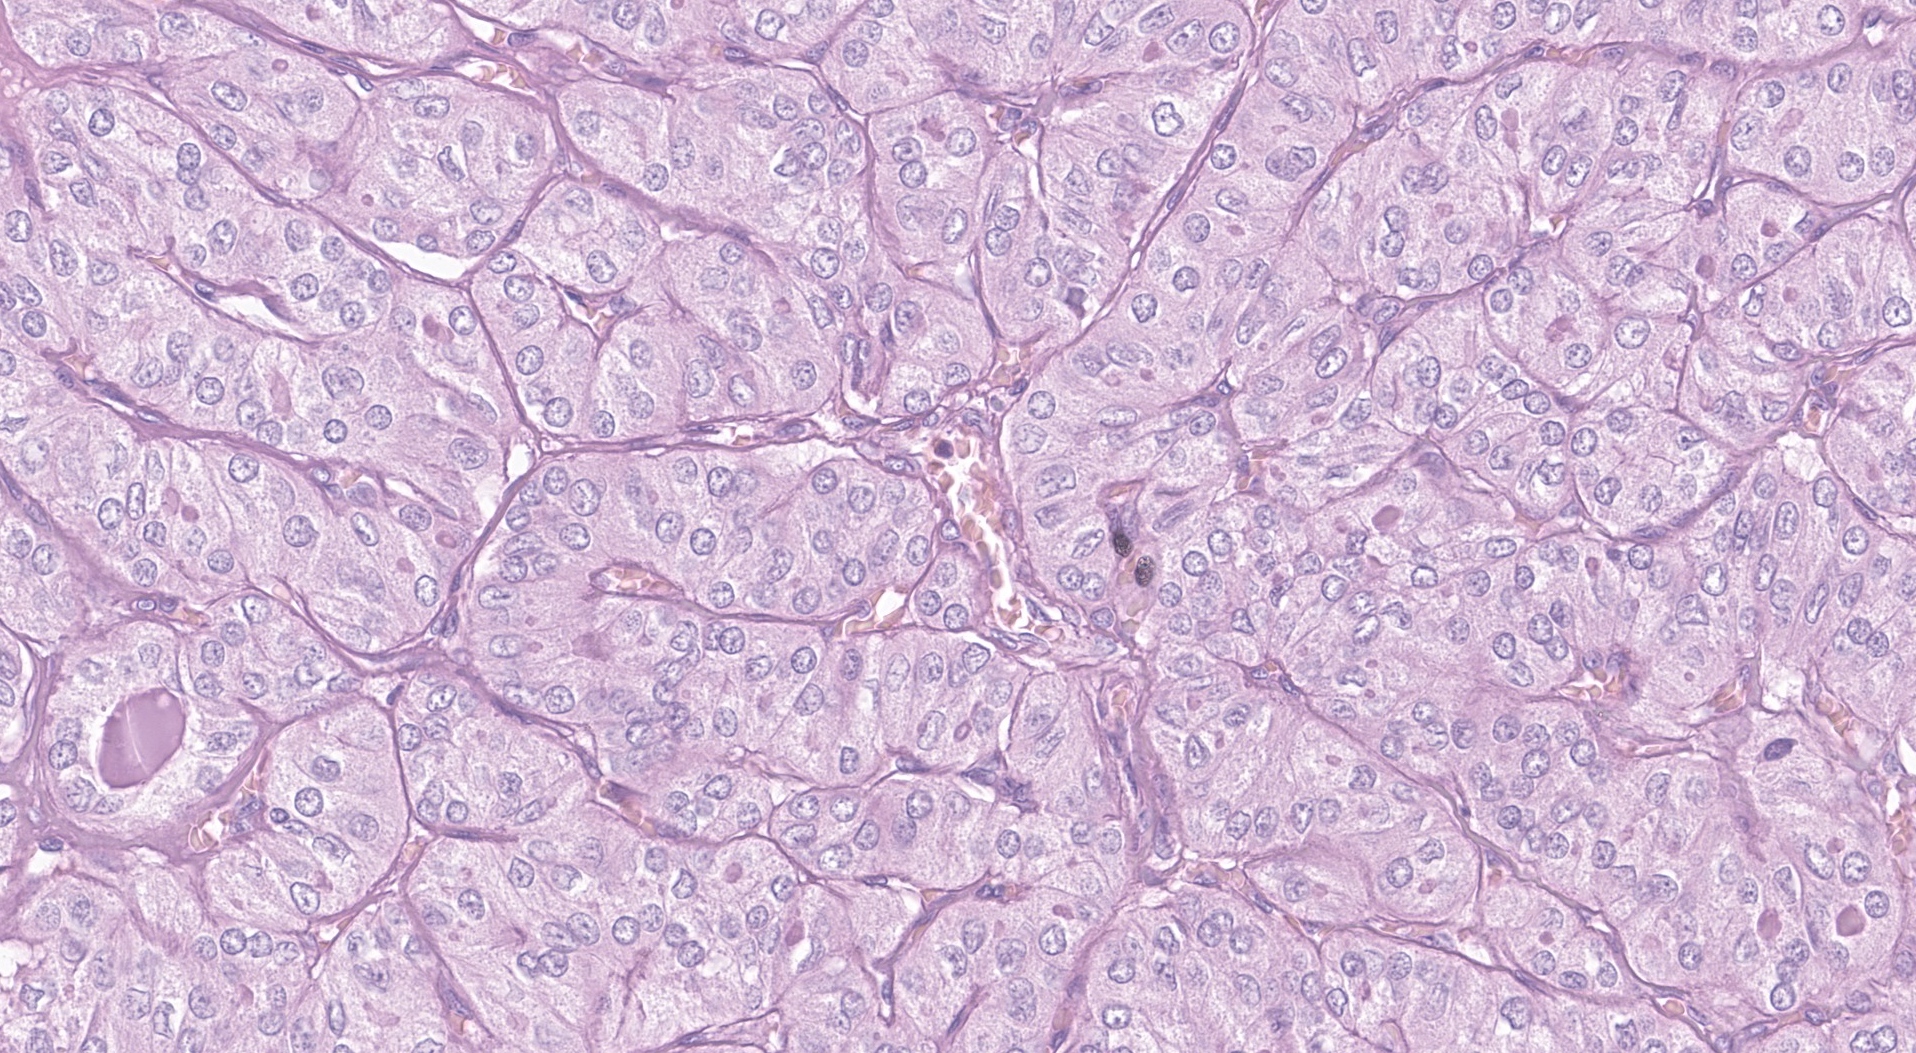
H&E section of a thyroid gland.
Impression: features of papillary thyroid carcinoma (PTC).